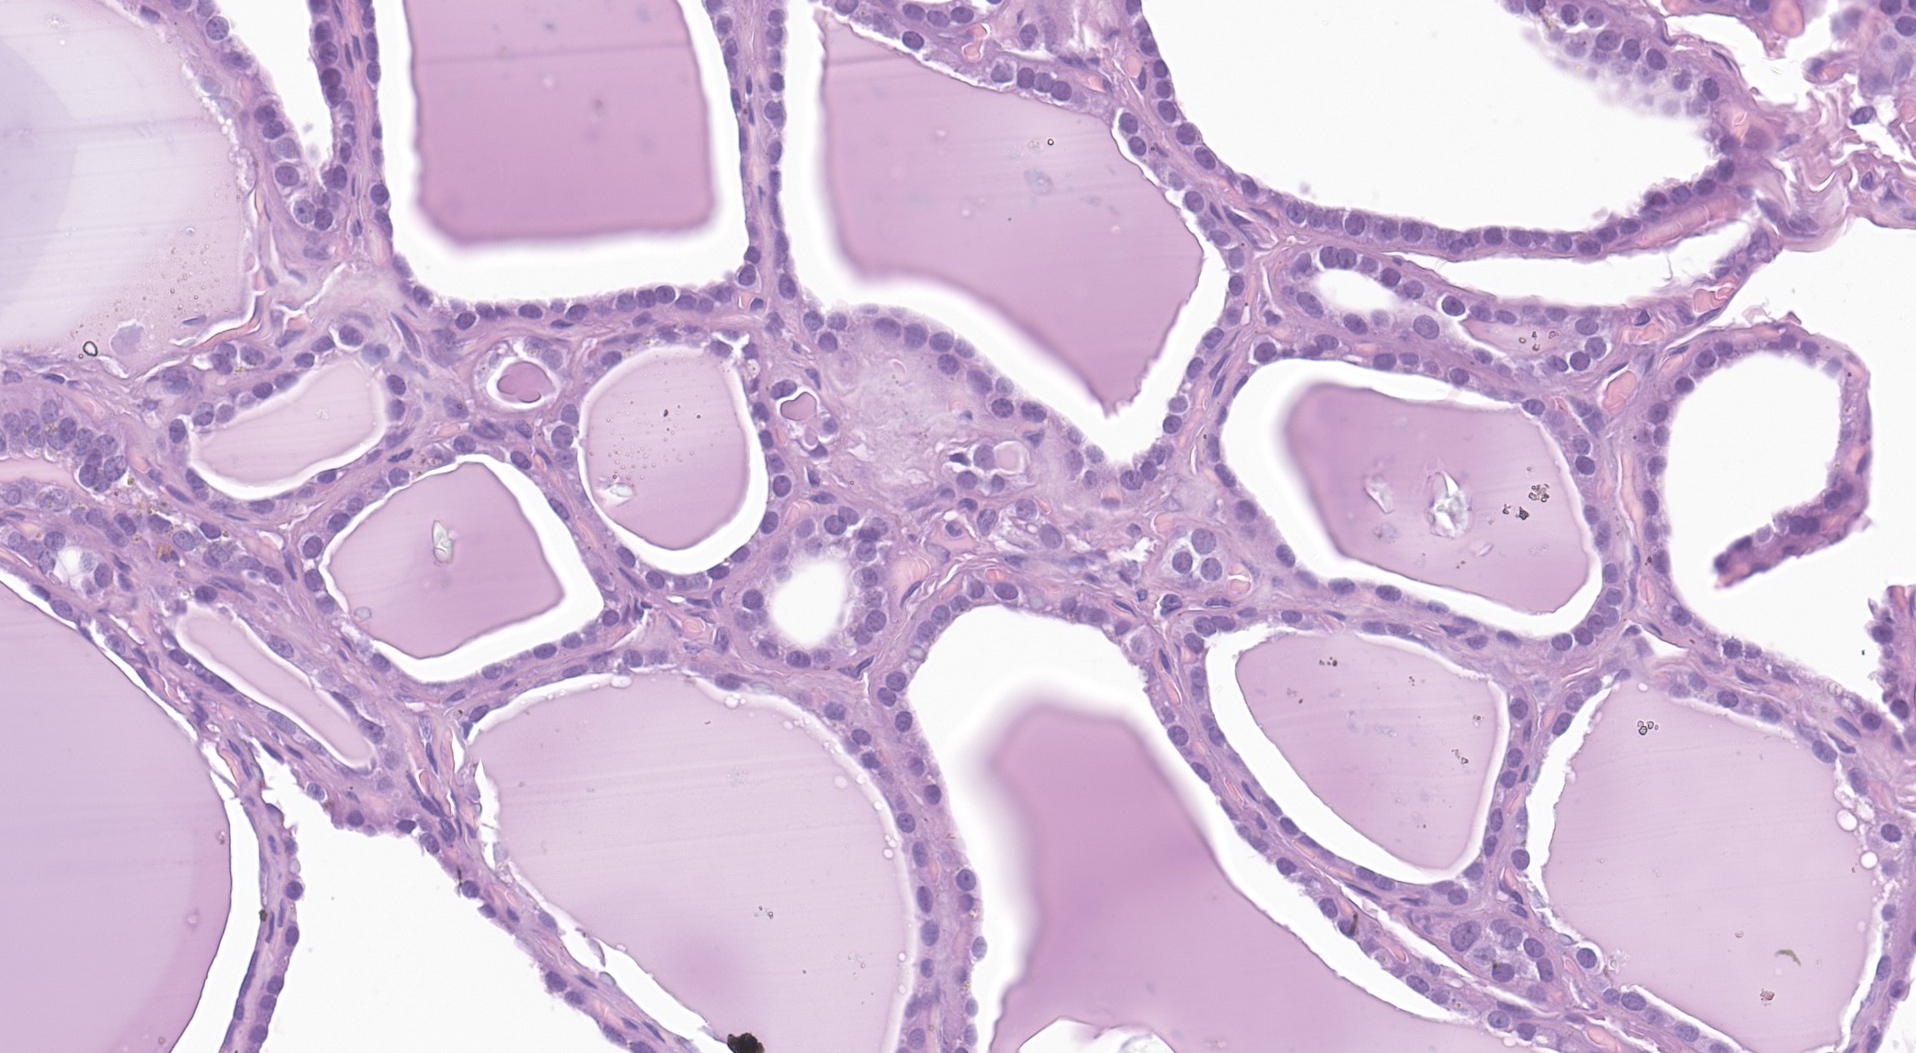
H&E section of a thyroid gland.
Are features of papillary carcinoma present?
No. There are no features of papillary thyroid carcinoma.